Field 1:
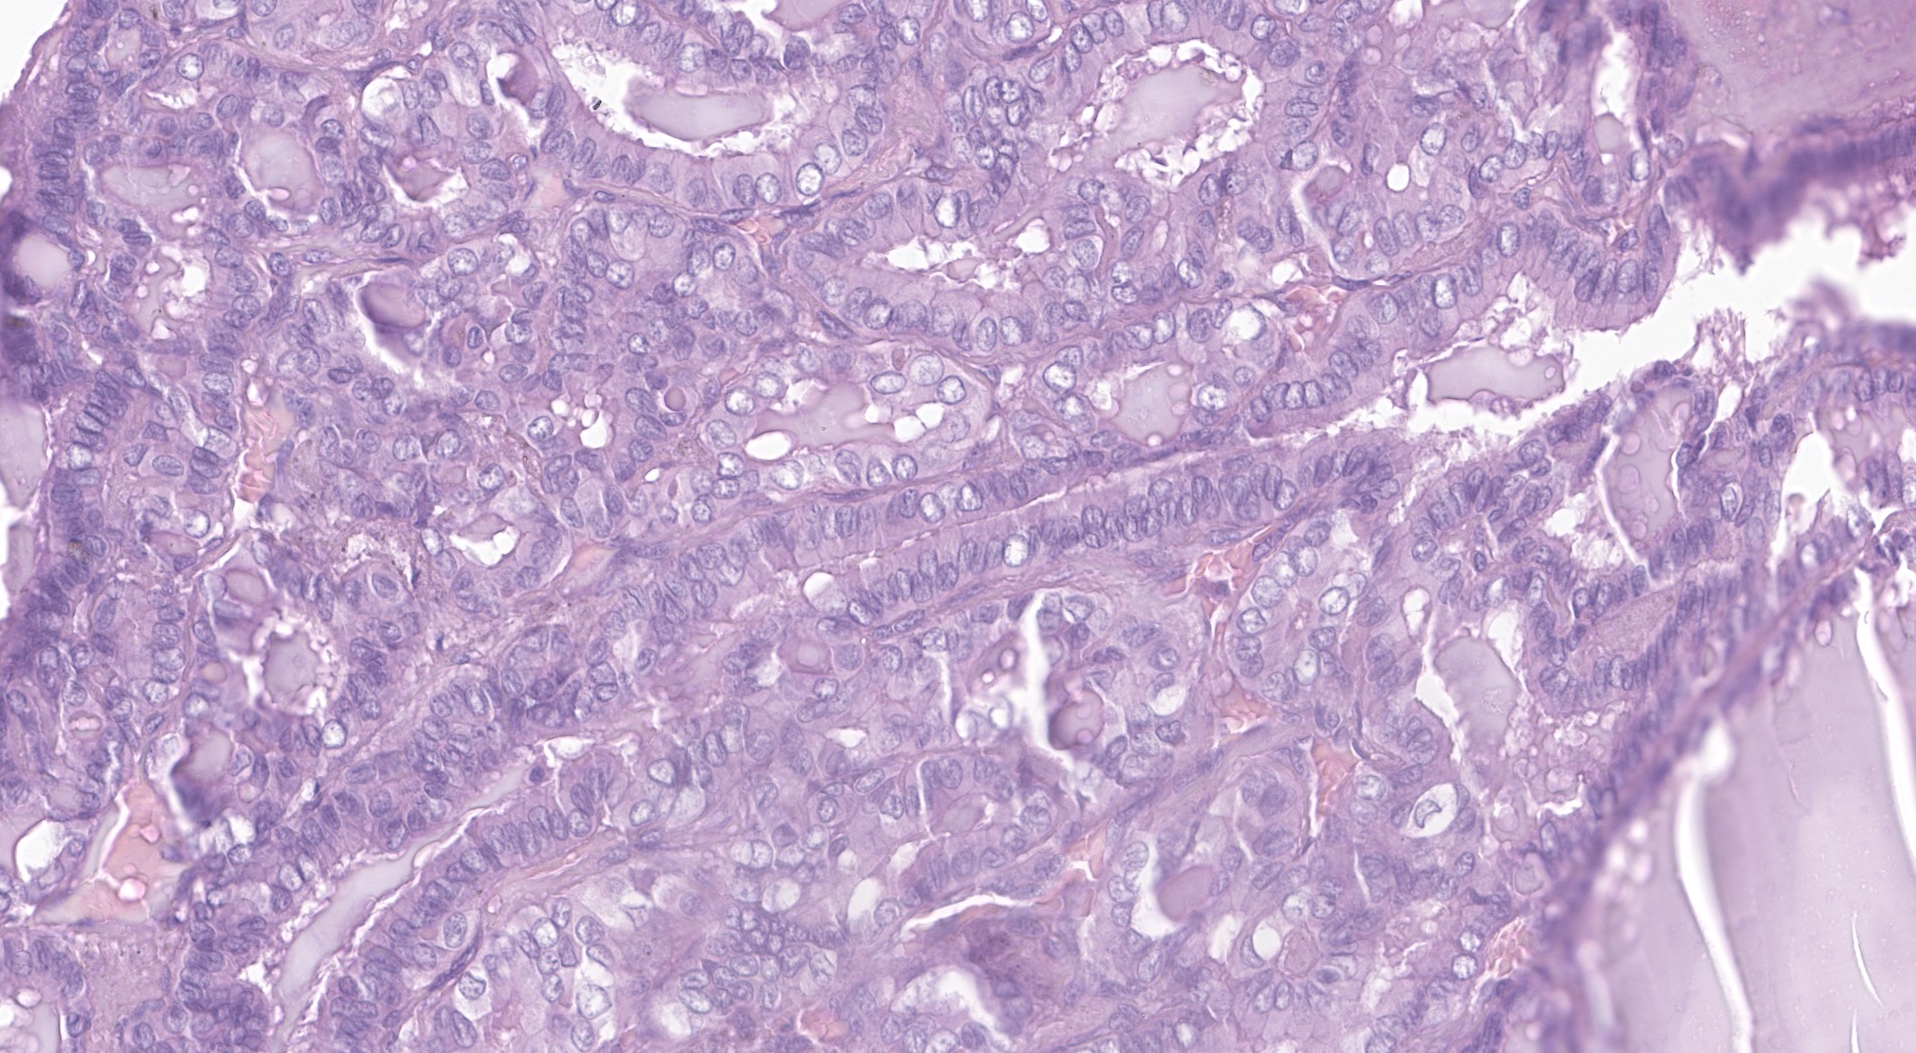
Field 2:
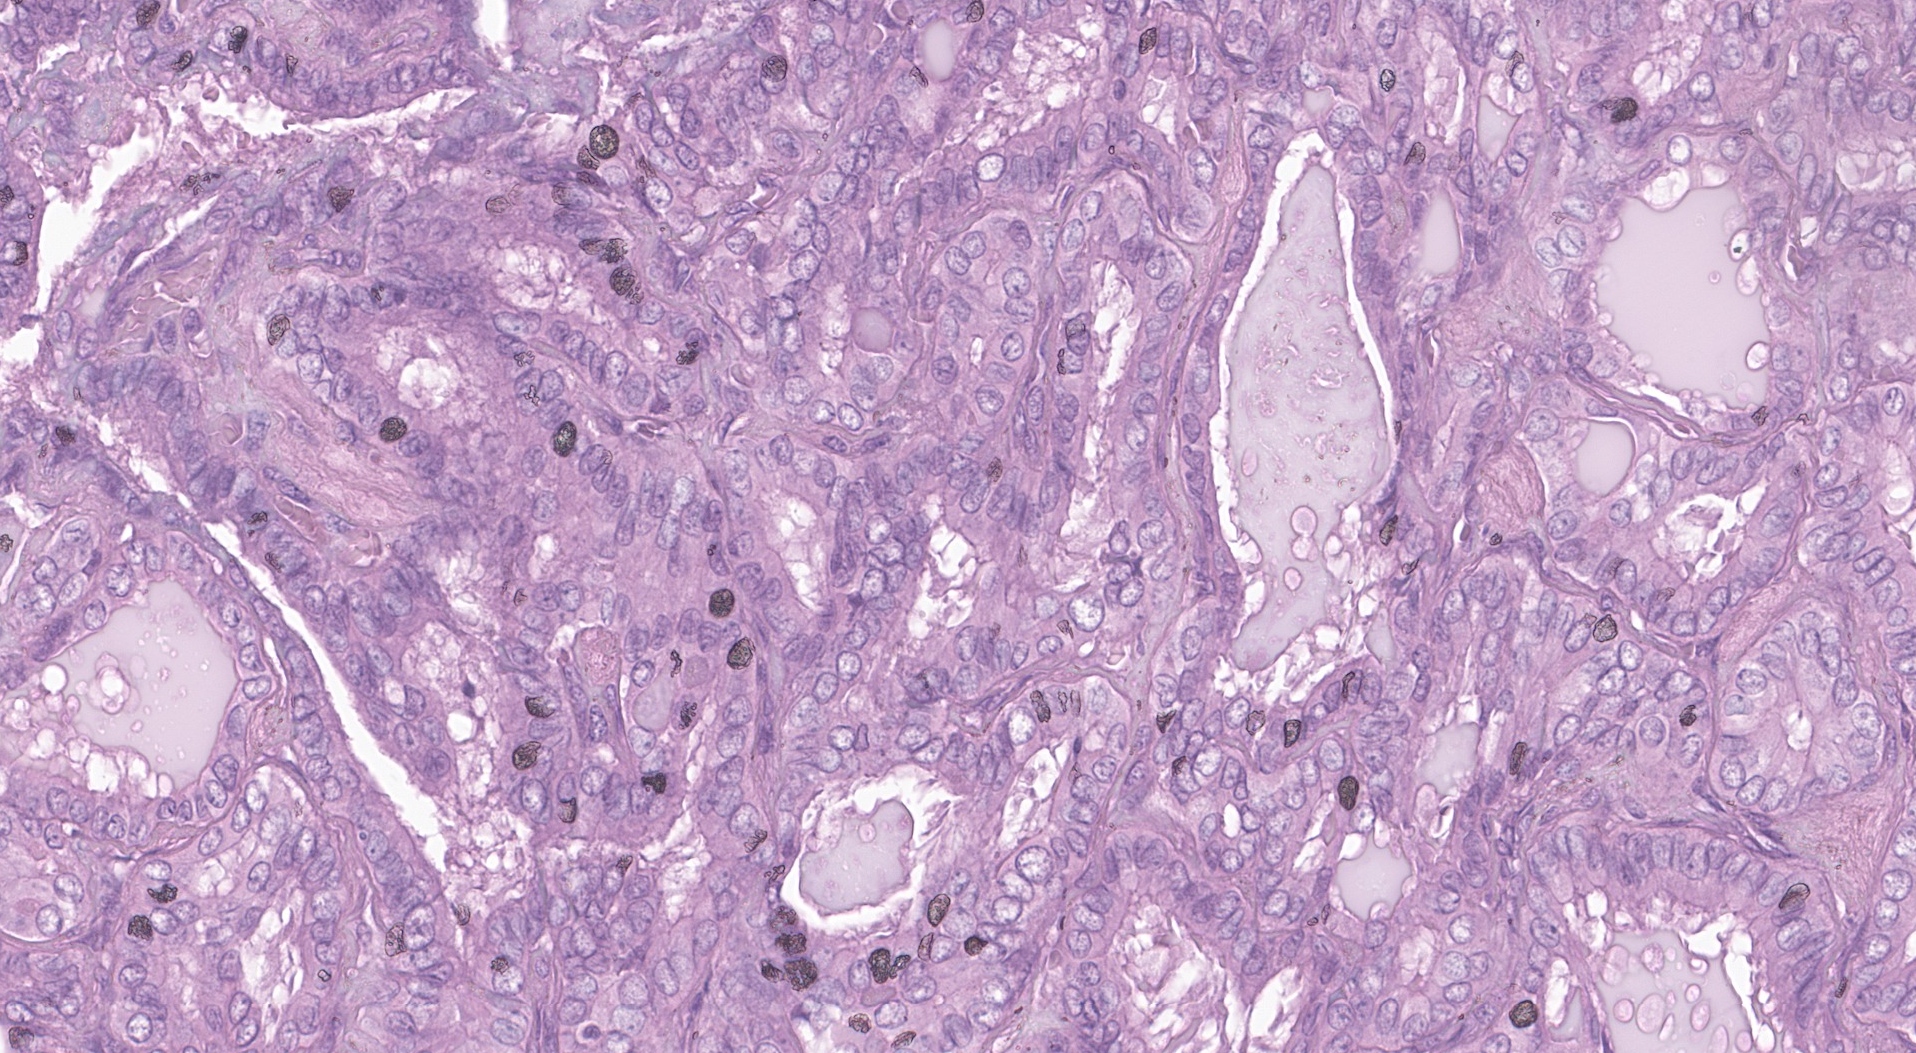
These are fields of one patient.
Thyroid, H&E.
Field 1: features of papillary thyroid carcinoma.
Field 2: features of papillary thyroid carcinoma.